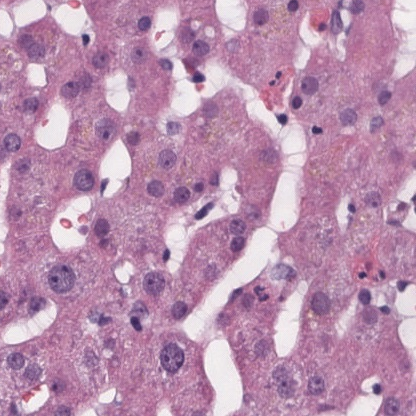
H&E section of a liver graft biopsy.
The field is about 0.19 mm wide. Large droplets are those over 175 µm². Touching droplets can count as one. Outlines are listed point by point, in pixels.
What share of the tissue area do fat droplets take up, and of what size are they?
Under 0.5%.
Only small droplets, 4 in all.